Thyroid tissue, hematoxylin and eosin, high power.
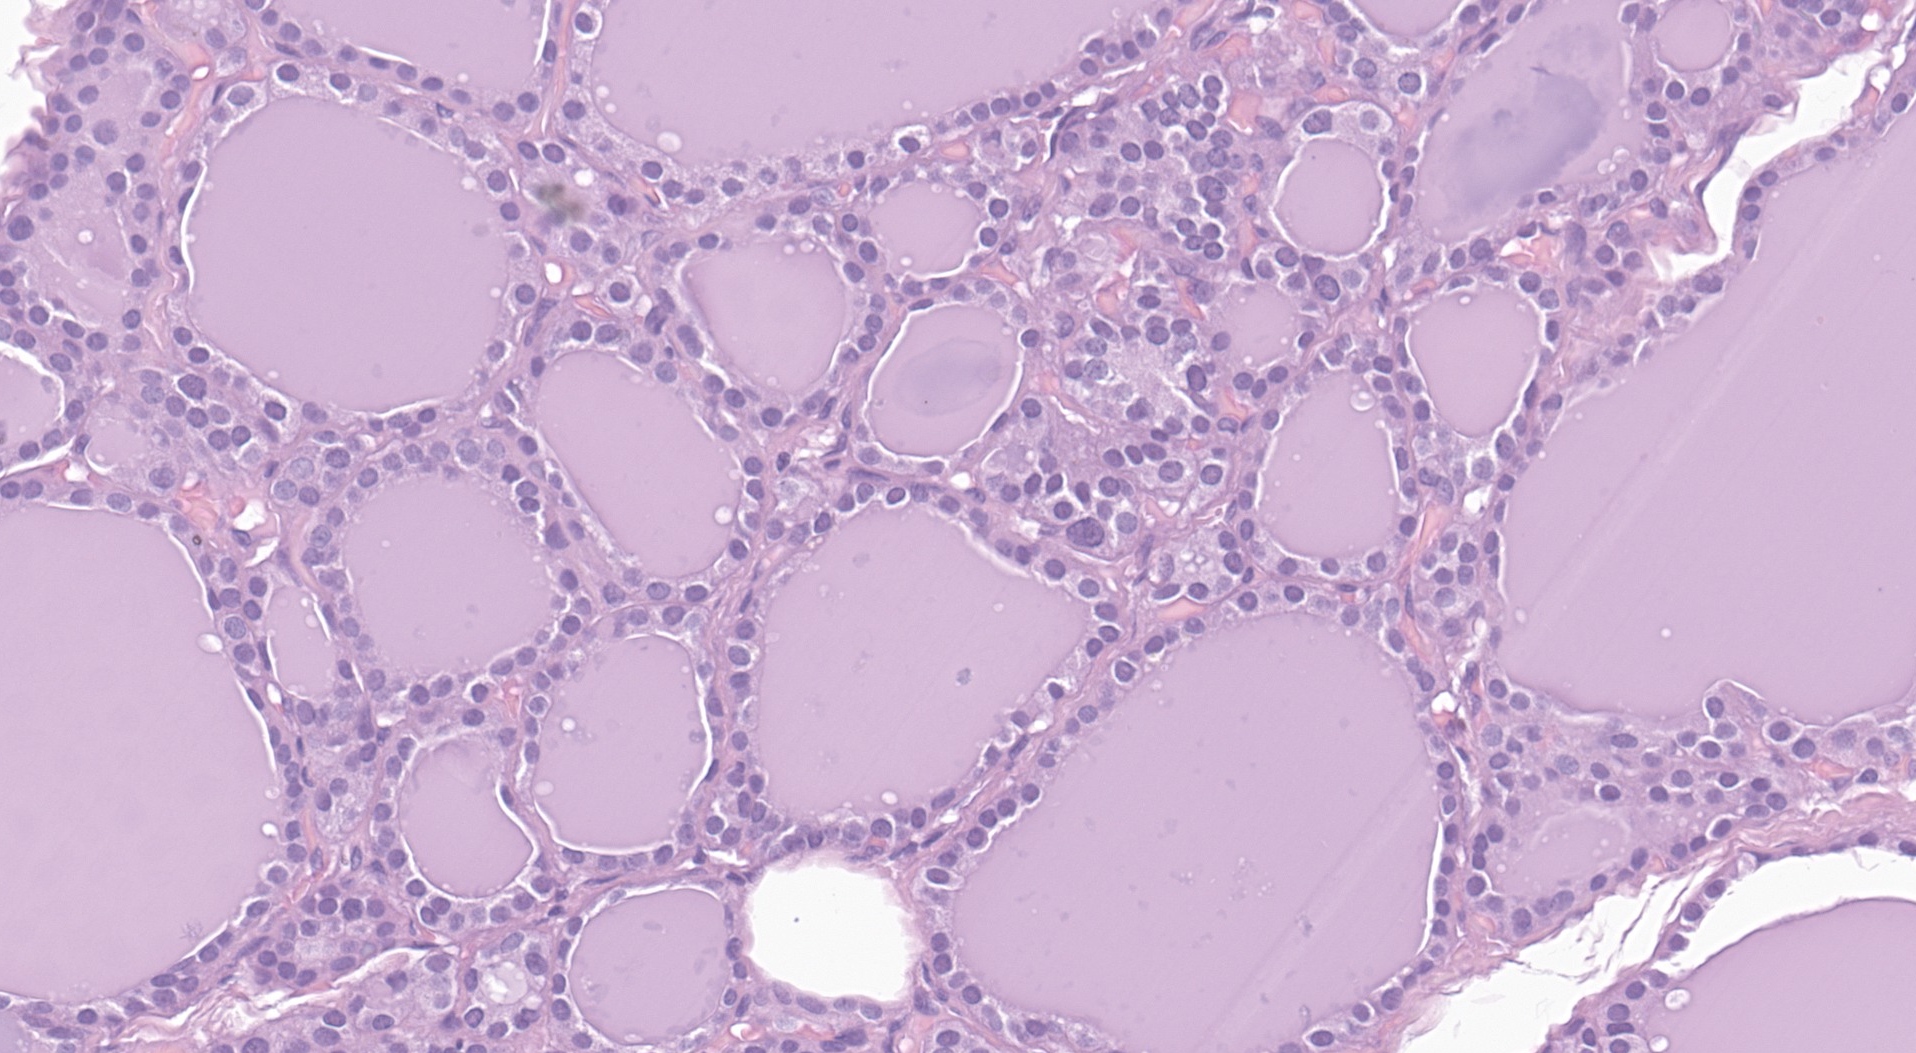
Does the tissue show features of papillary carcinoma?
No. There are no features of papillary thyroid carcinoma.